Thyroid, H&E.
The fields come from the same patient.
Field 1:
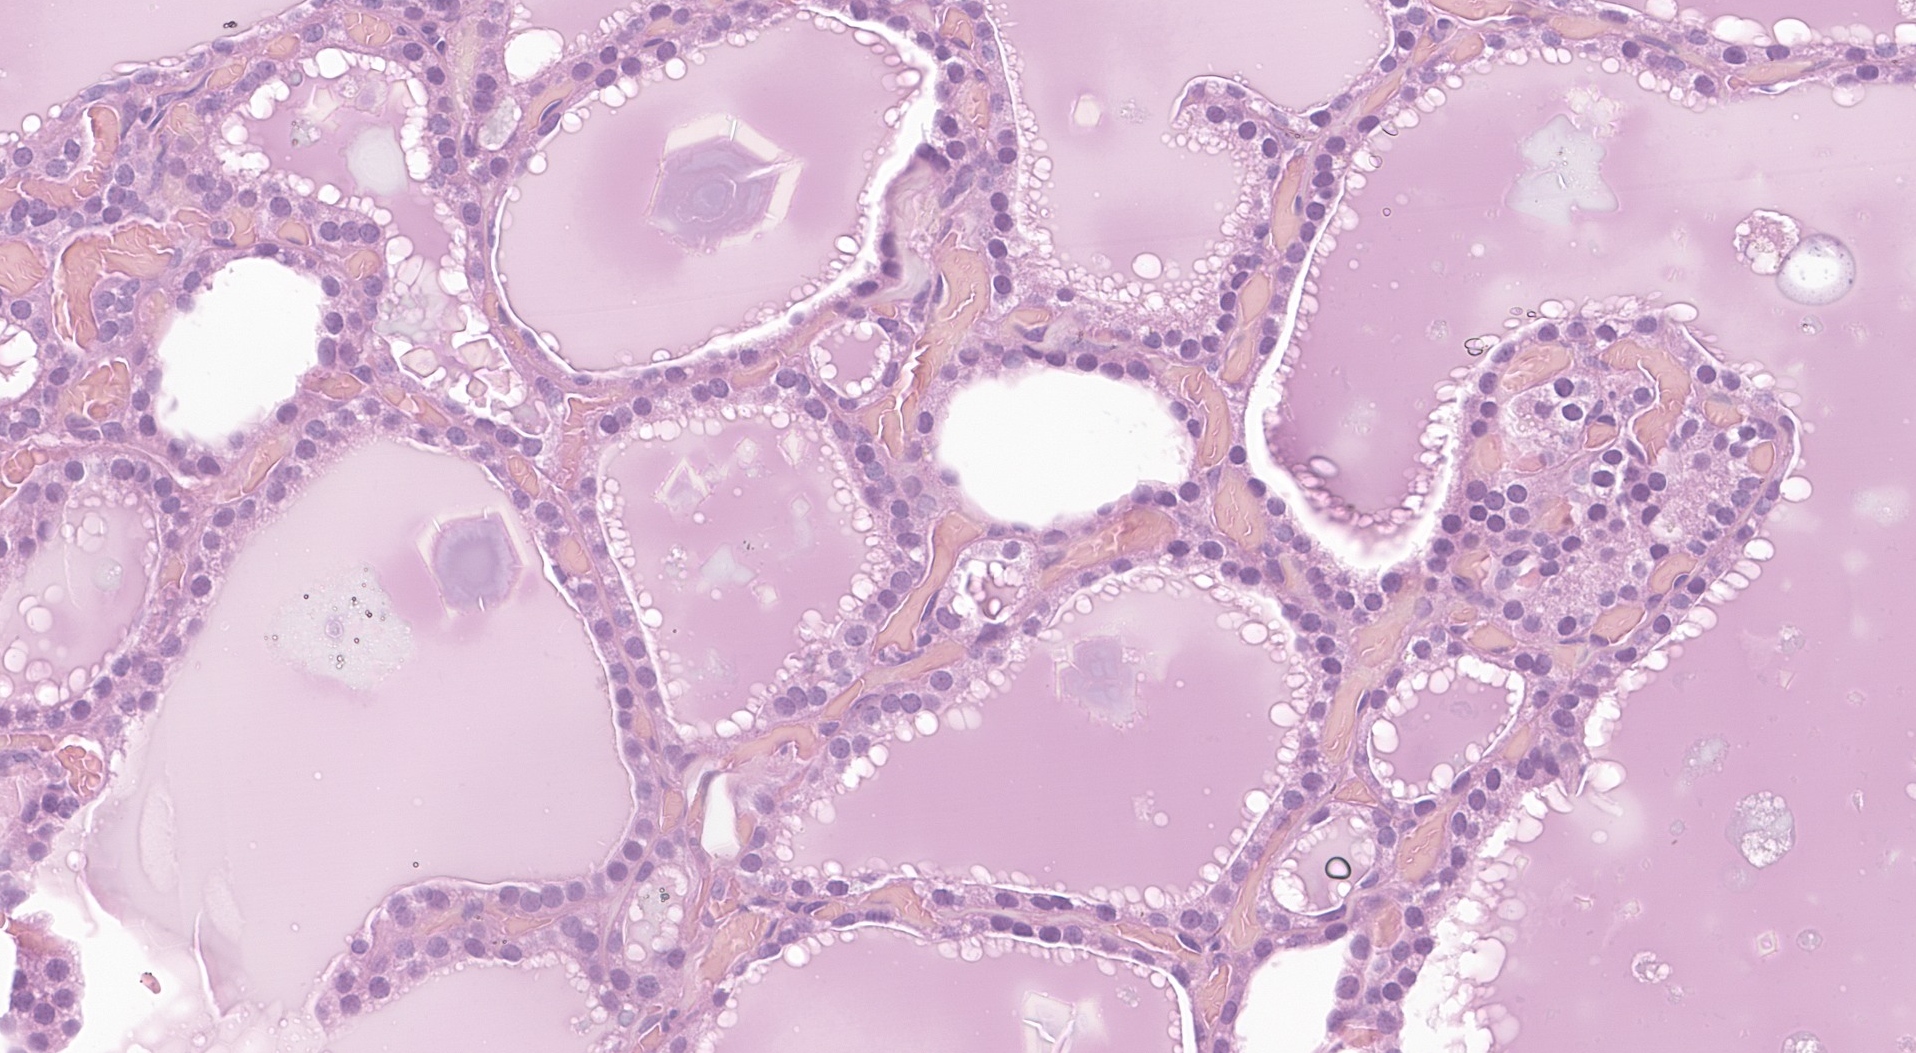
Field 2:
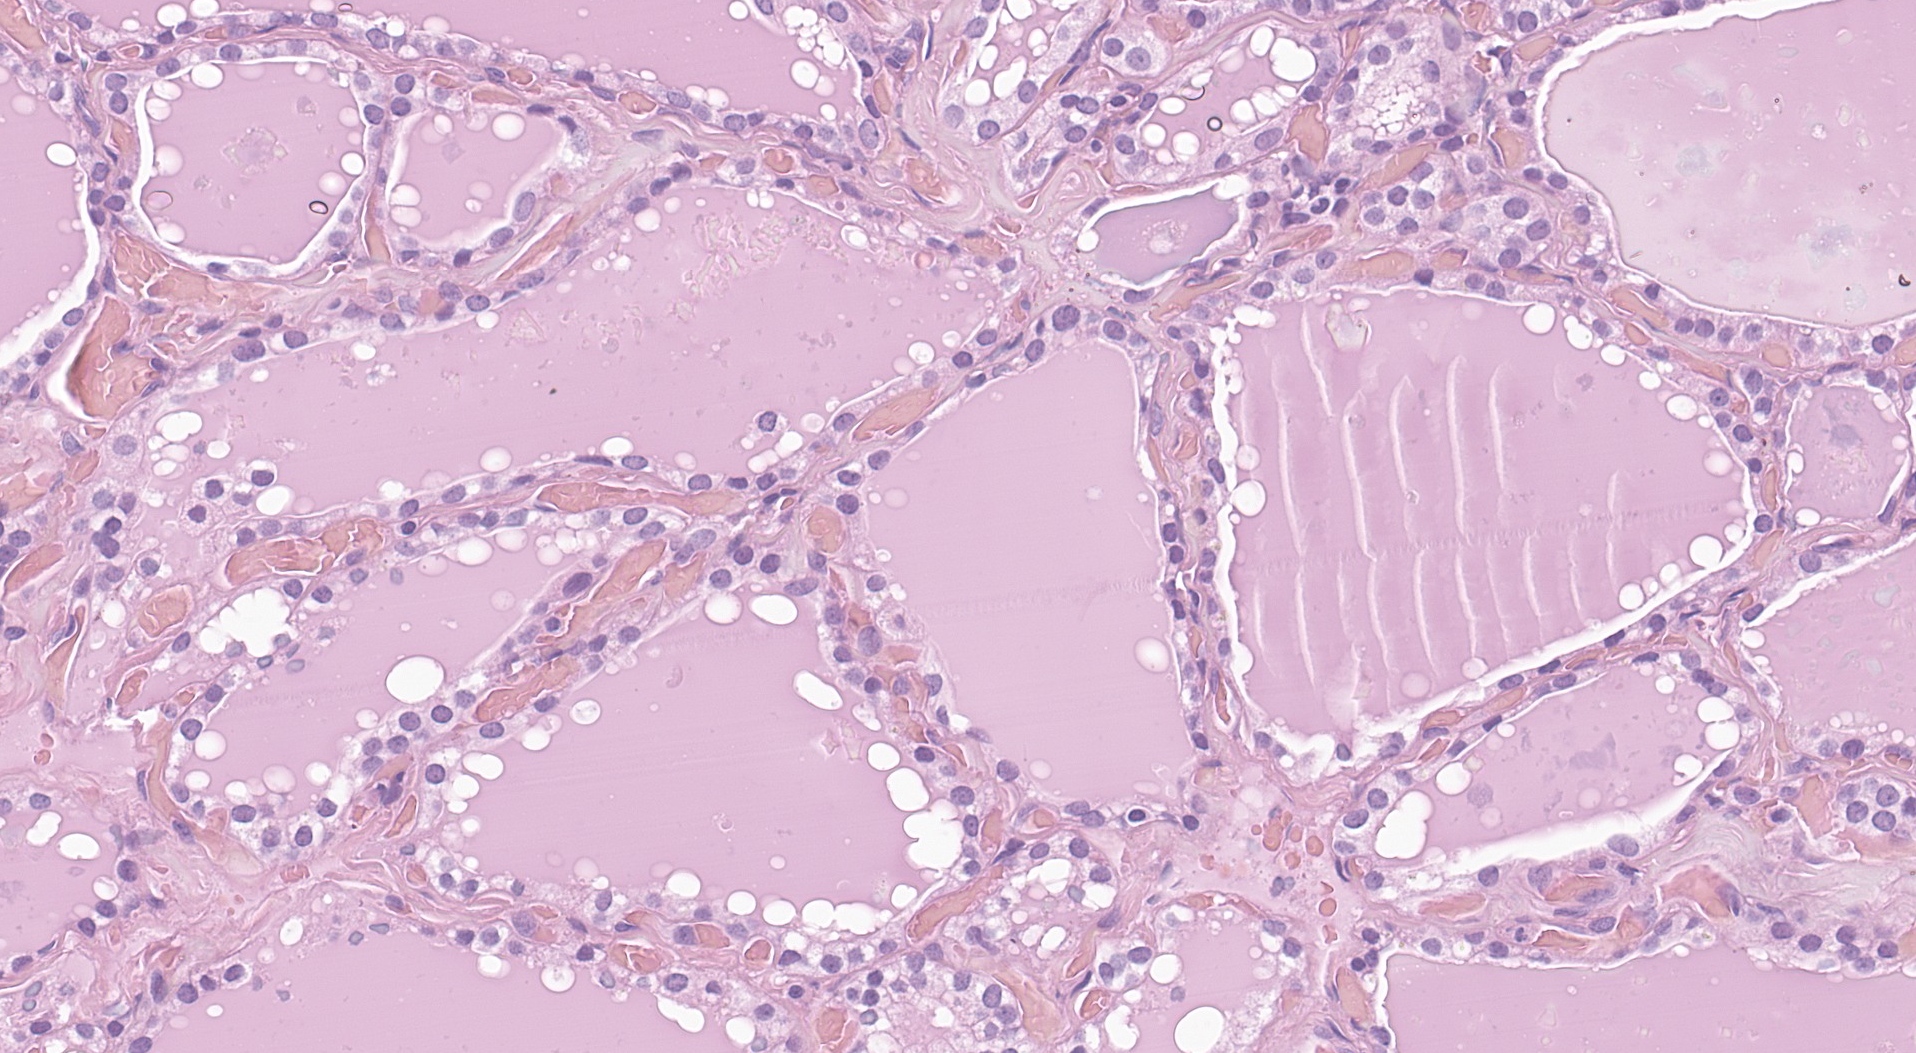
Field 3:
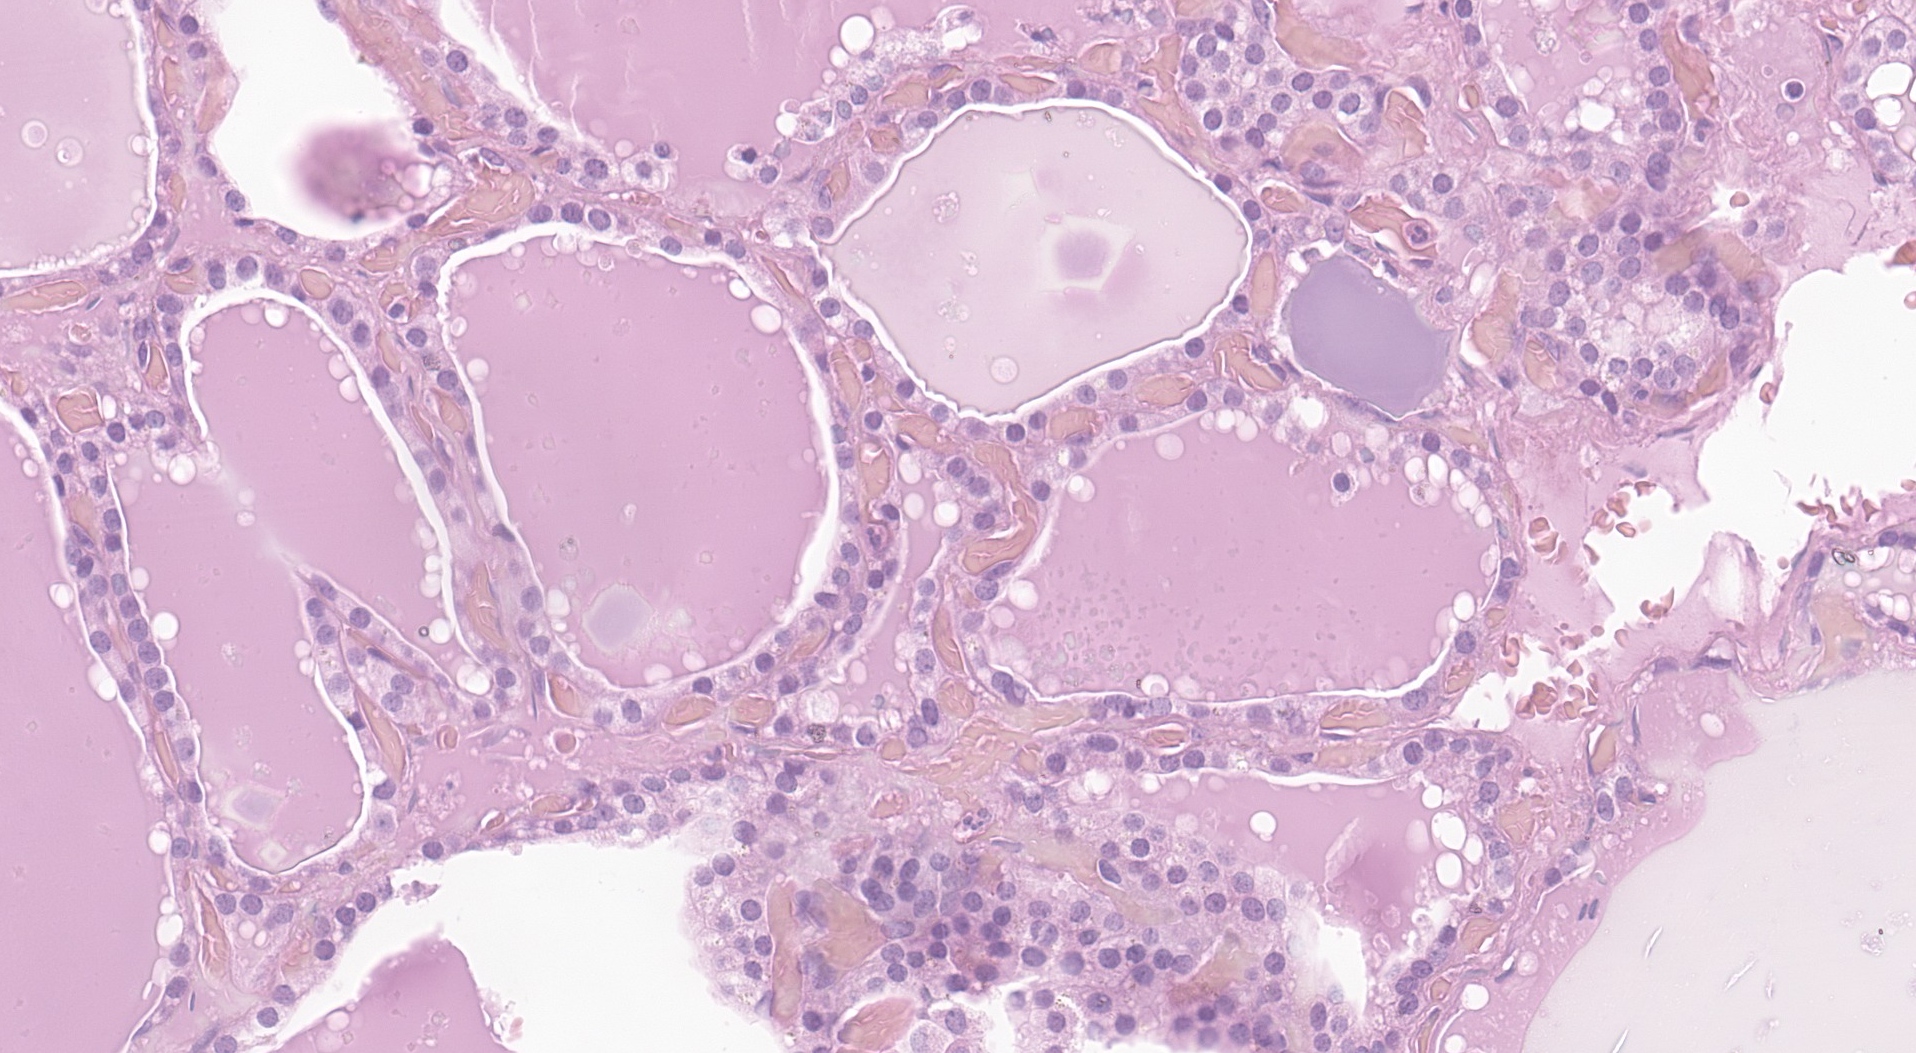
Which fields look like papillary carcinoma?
None of them.